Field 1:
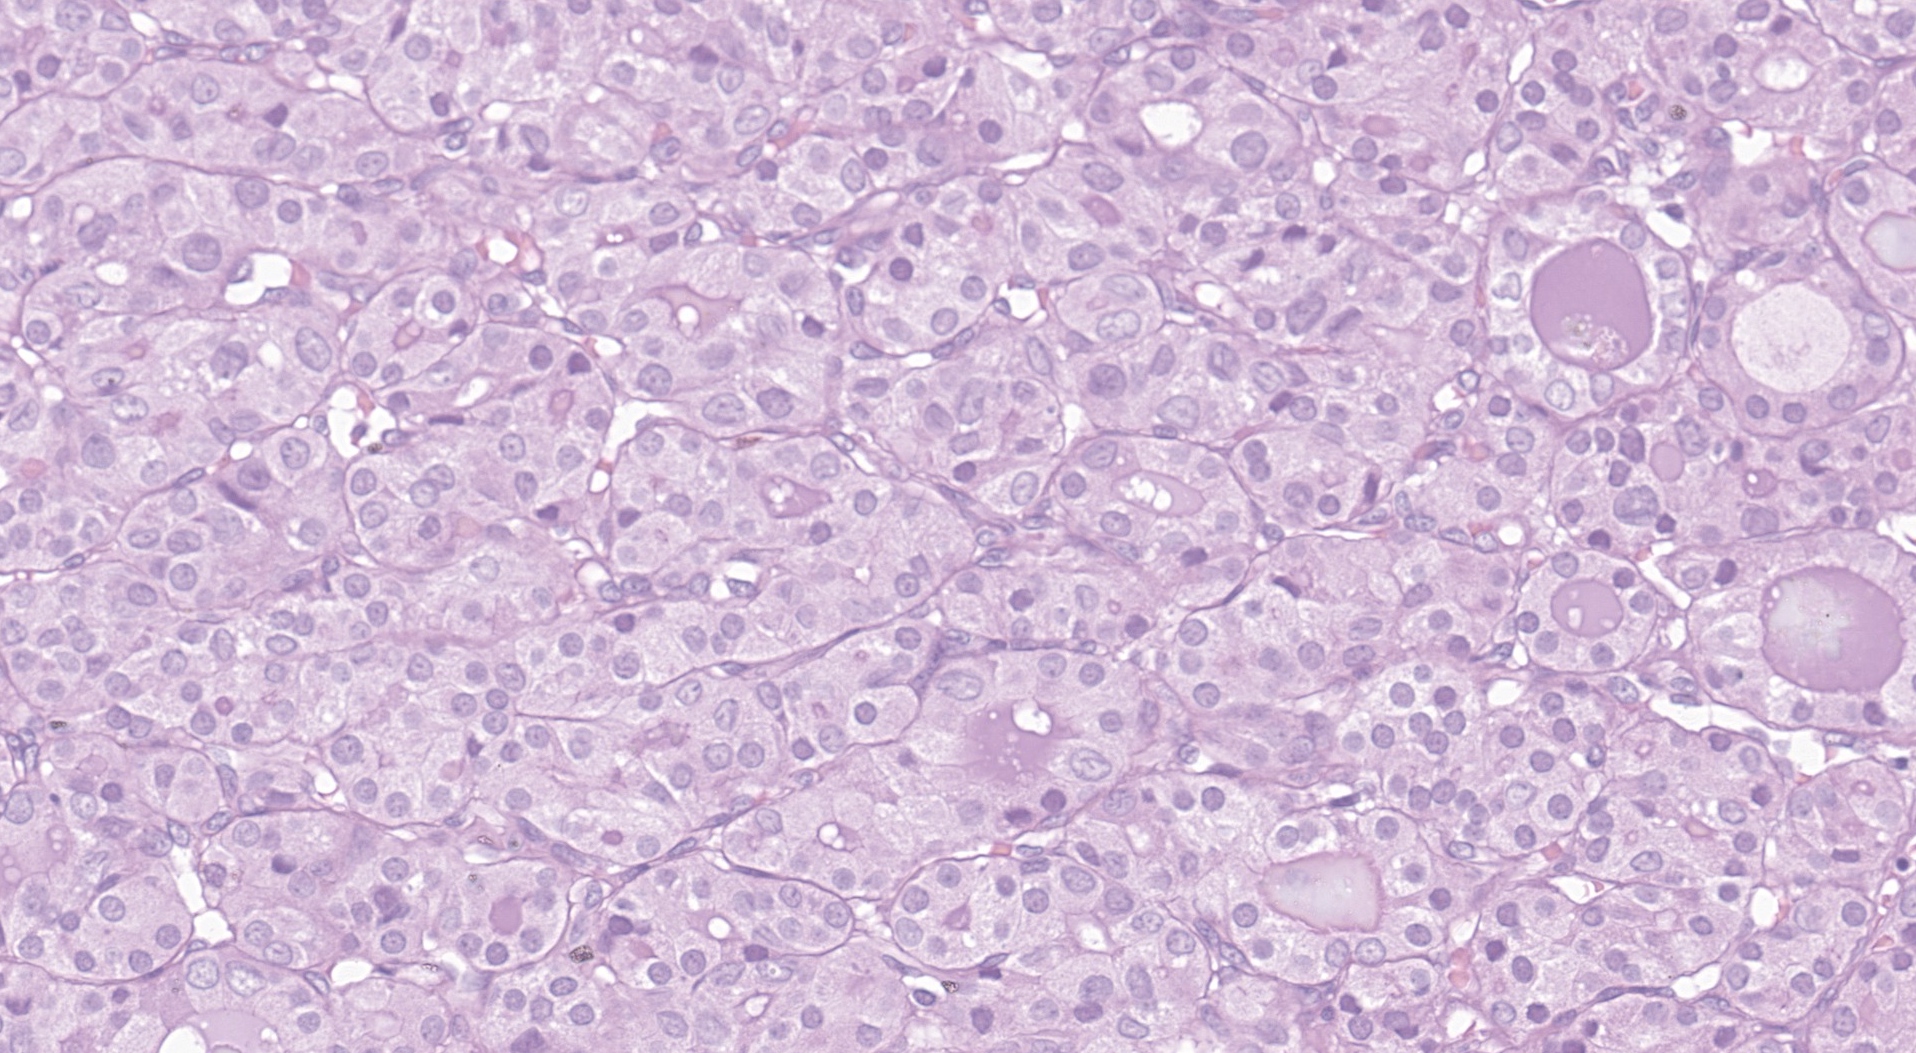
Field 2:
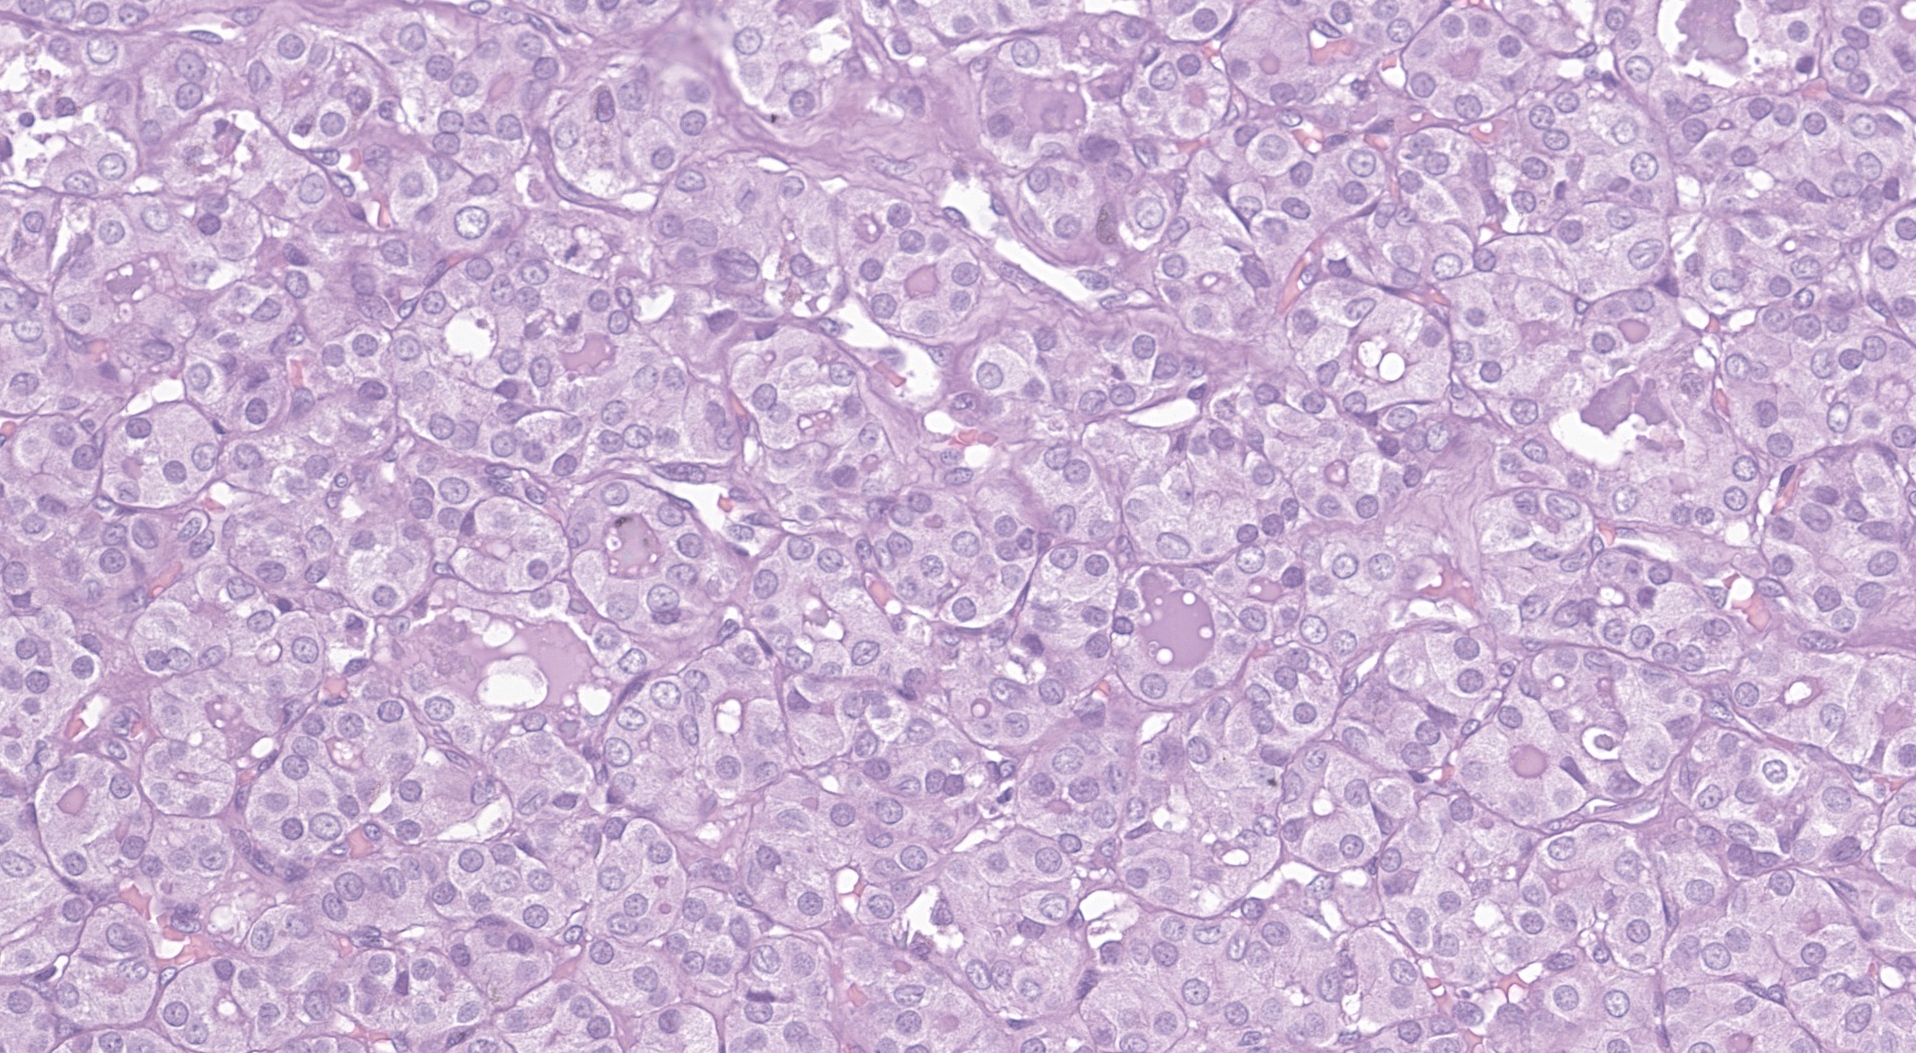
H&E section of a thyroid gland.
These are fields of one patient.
Impression: consistent with papillary carcinoma.